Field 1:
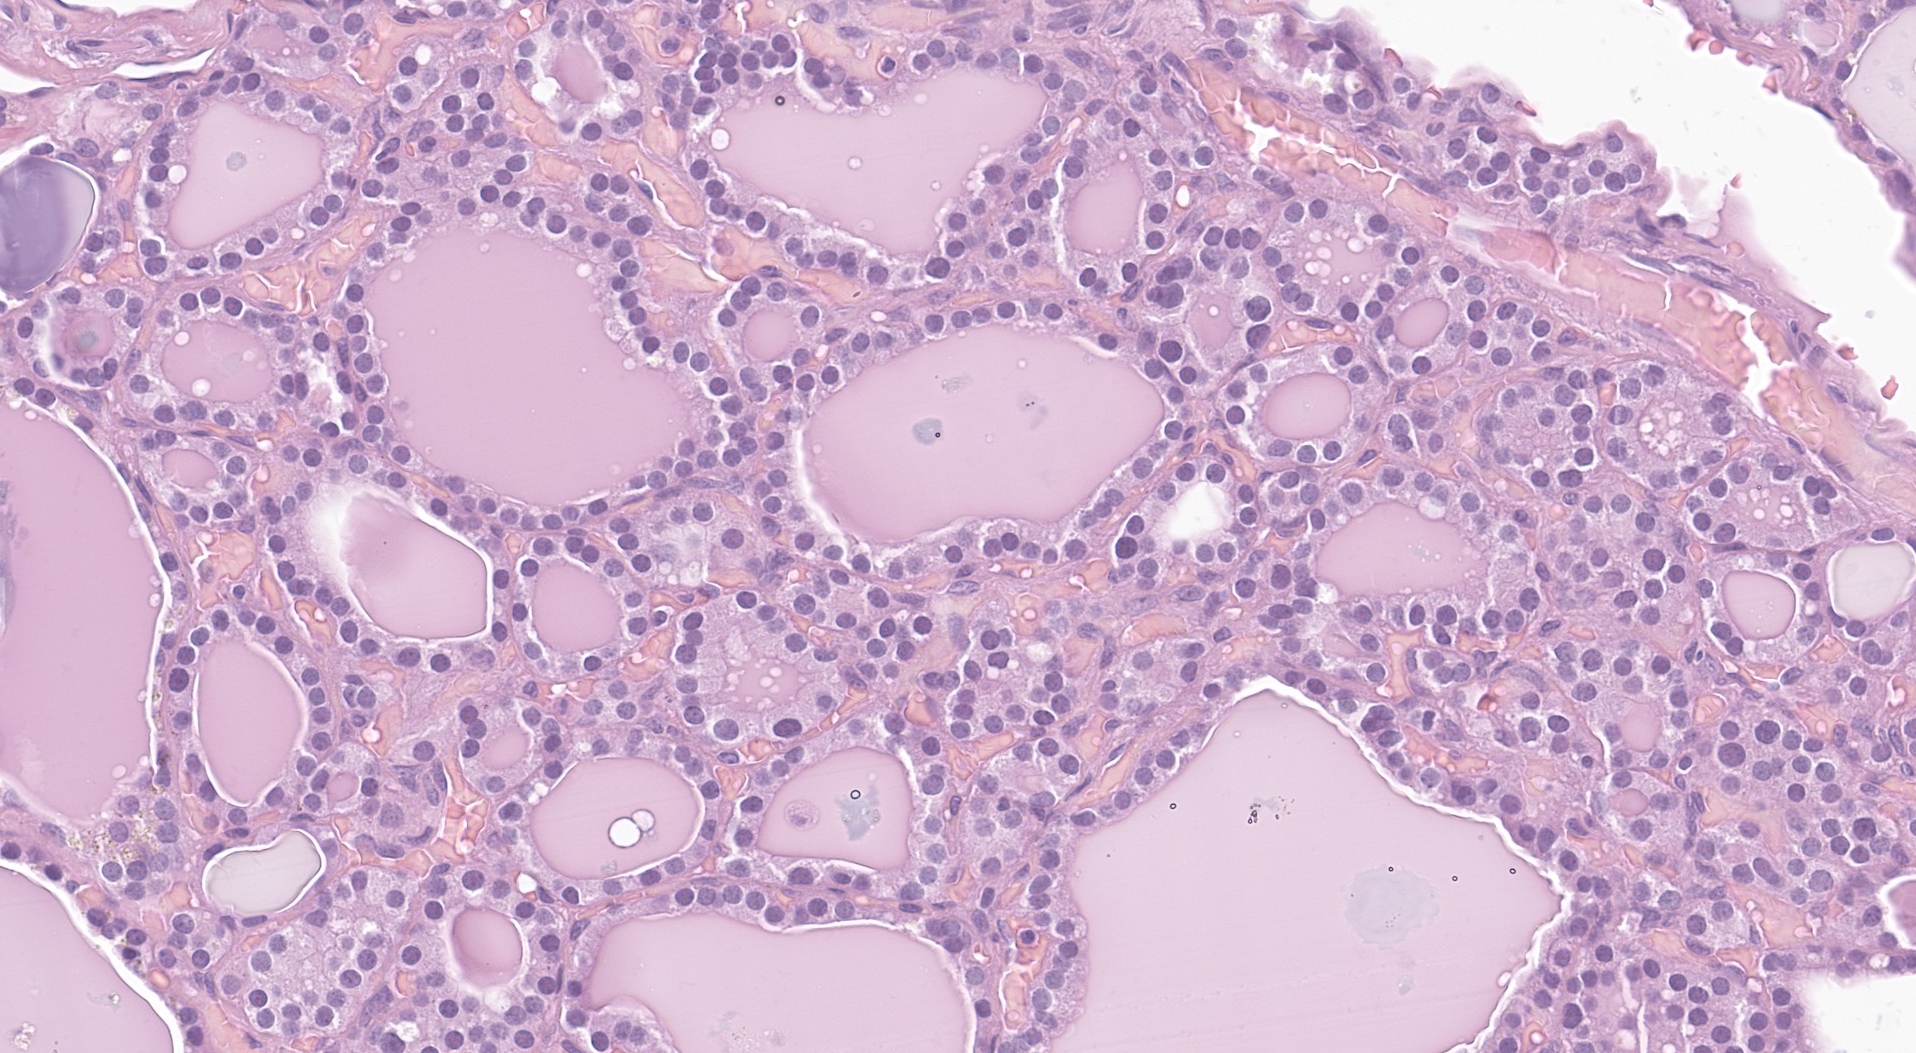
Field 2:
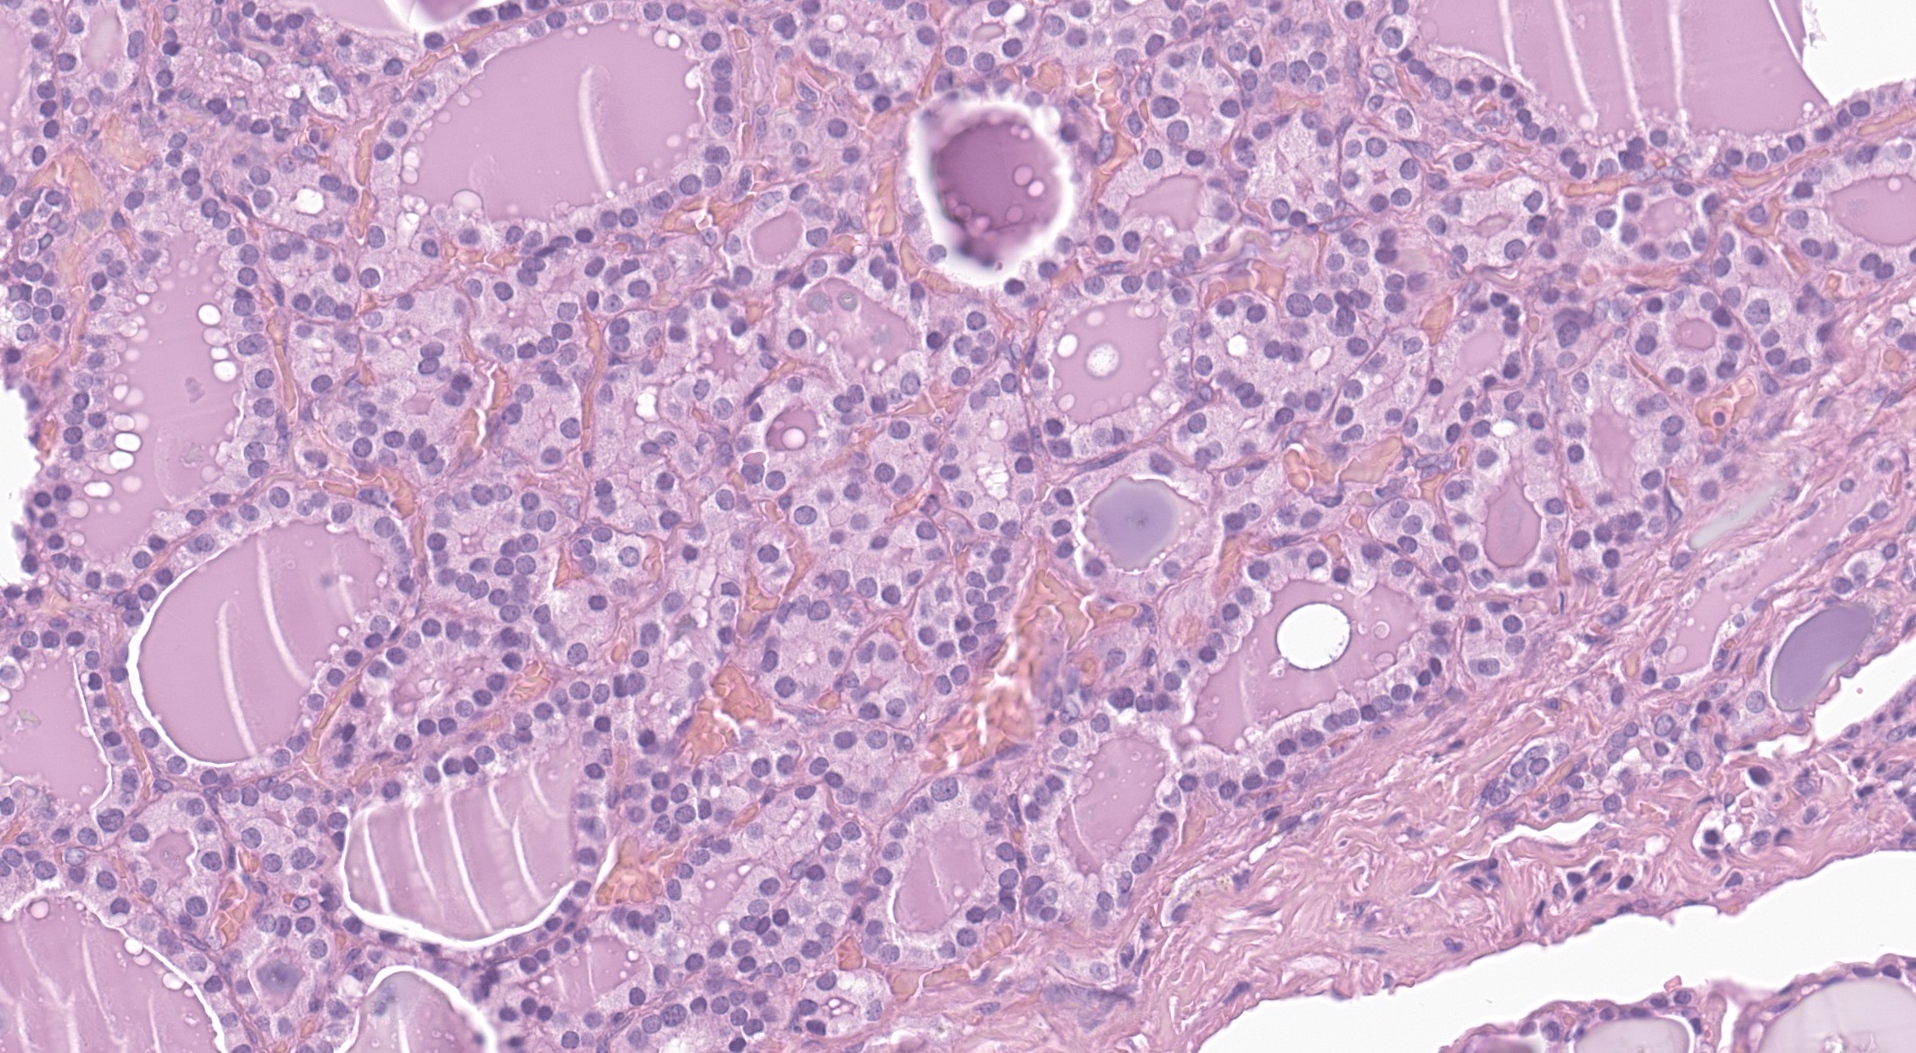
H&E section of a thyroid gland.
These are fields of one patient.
Impression: thyroid tissue without features of papillary carcinoma.